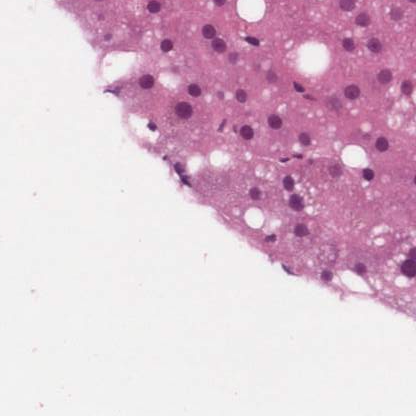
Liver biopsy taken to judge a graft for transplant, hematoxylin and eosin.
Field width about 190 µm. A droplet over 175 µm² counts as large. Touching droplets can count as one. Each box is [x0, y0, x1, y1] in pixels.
Fat droplets take up about 7% of the tissue in this field, mostly small droplets by area: 1 large droplet (about 1.7% of the tissue) and about 35 small droplets.
The large droplet:
[291, 40, 331, 79]